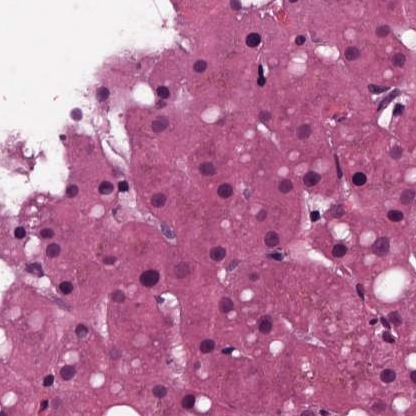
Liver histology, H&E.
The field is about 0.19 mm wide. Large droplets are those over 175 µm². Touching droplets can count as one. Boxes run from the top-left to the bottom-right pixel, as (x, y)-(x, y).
Fat droplets take up about 4% of the tissue in this field, mostly small droplets by area: 1 large droplet (about 0.6% of the tissue) and about 45 small droplets.
The large droplet:
(374, 267)-(407, 302)